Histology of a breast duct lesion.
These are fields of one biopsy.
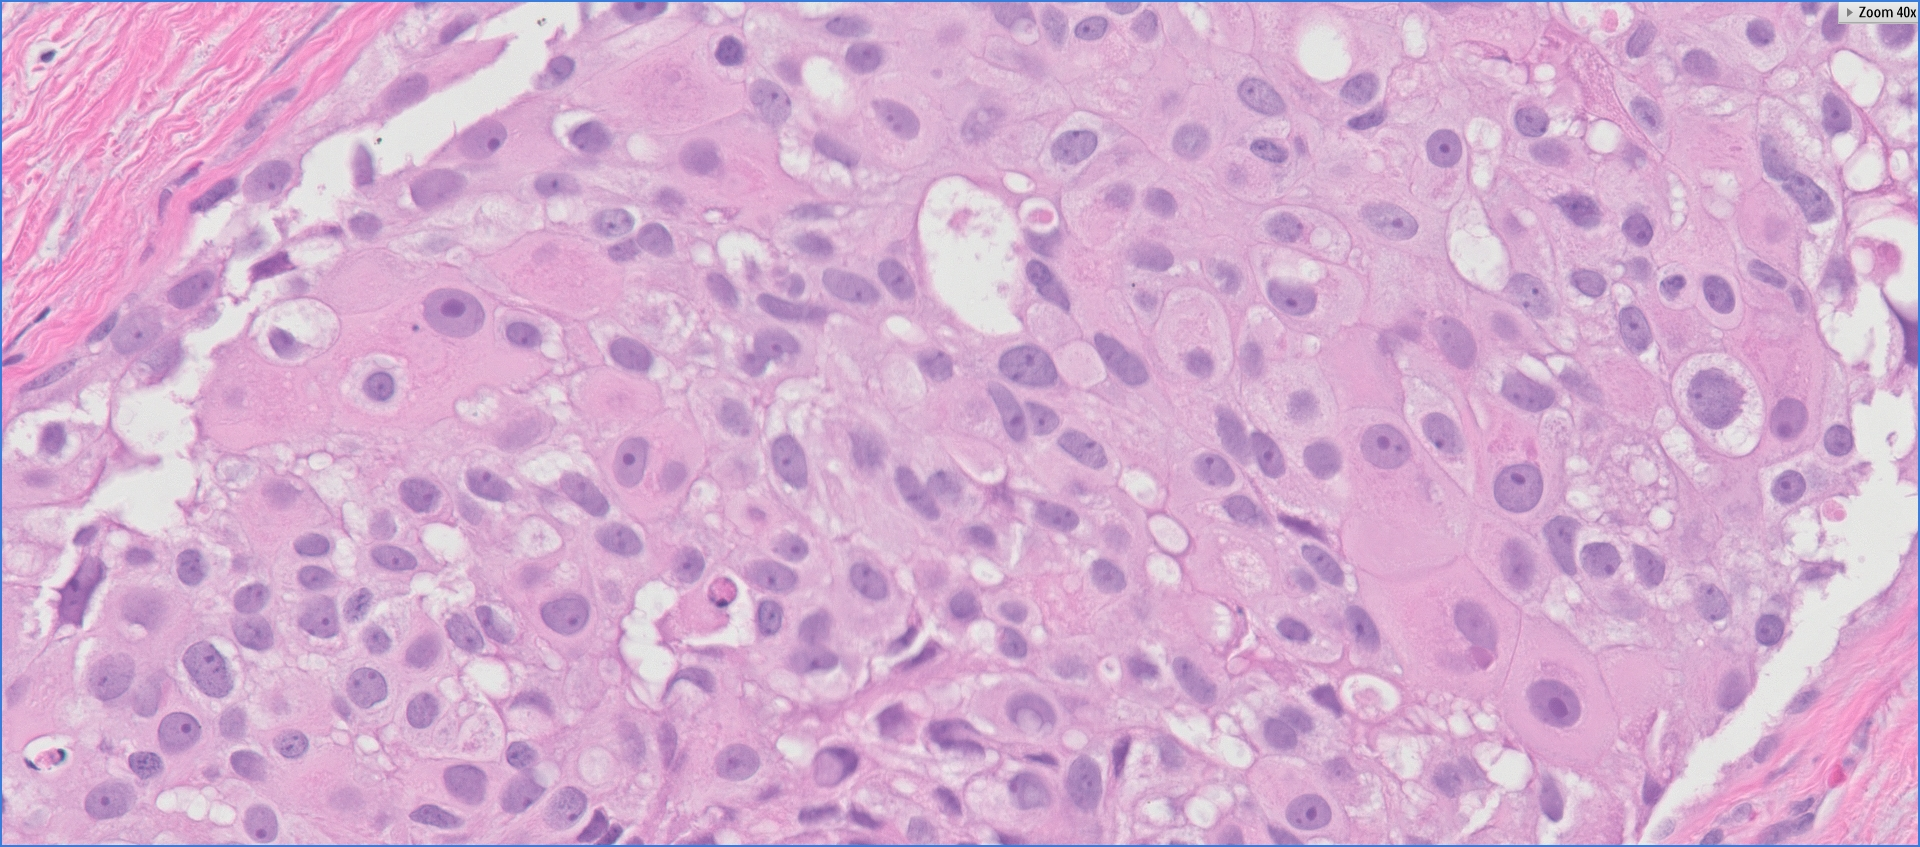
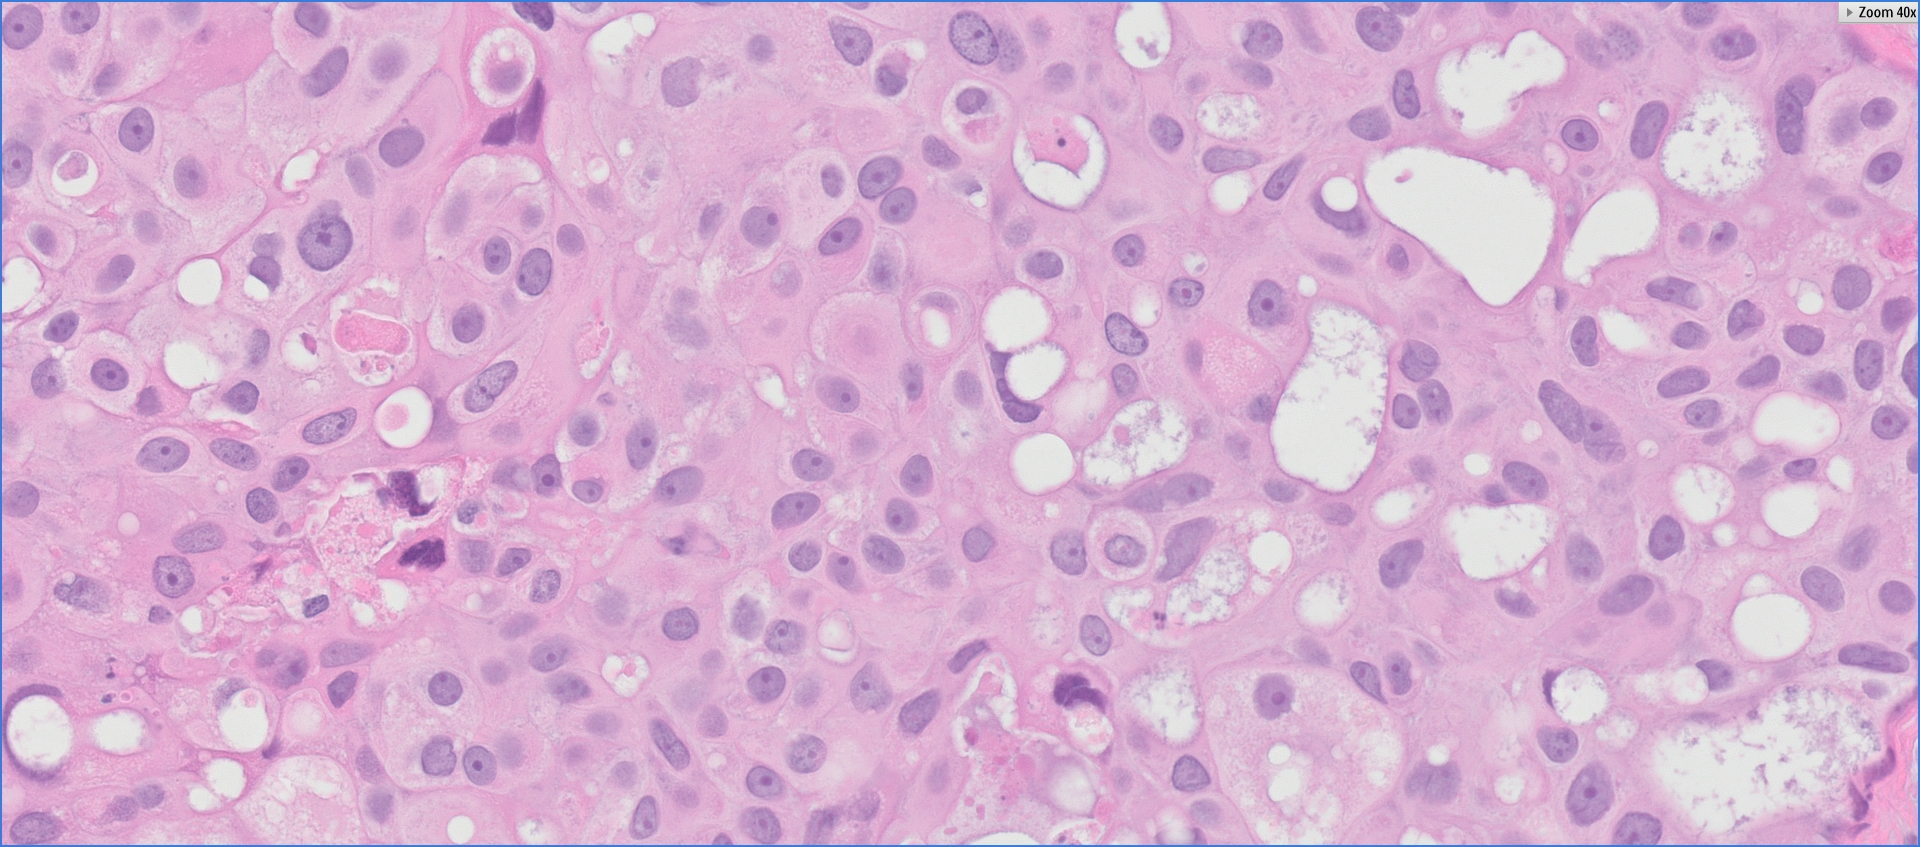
Intraductal lesion: ductal carcinoma in situ, high grade.